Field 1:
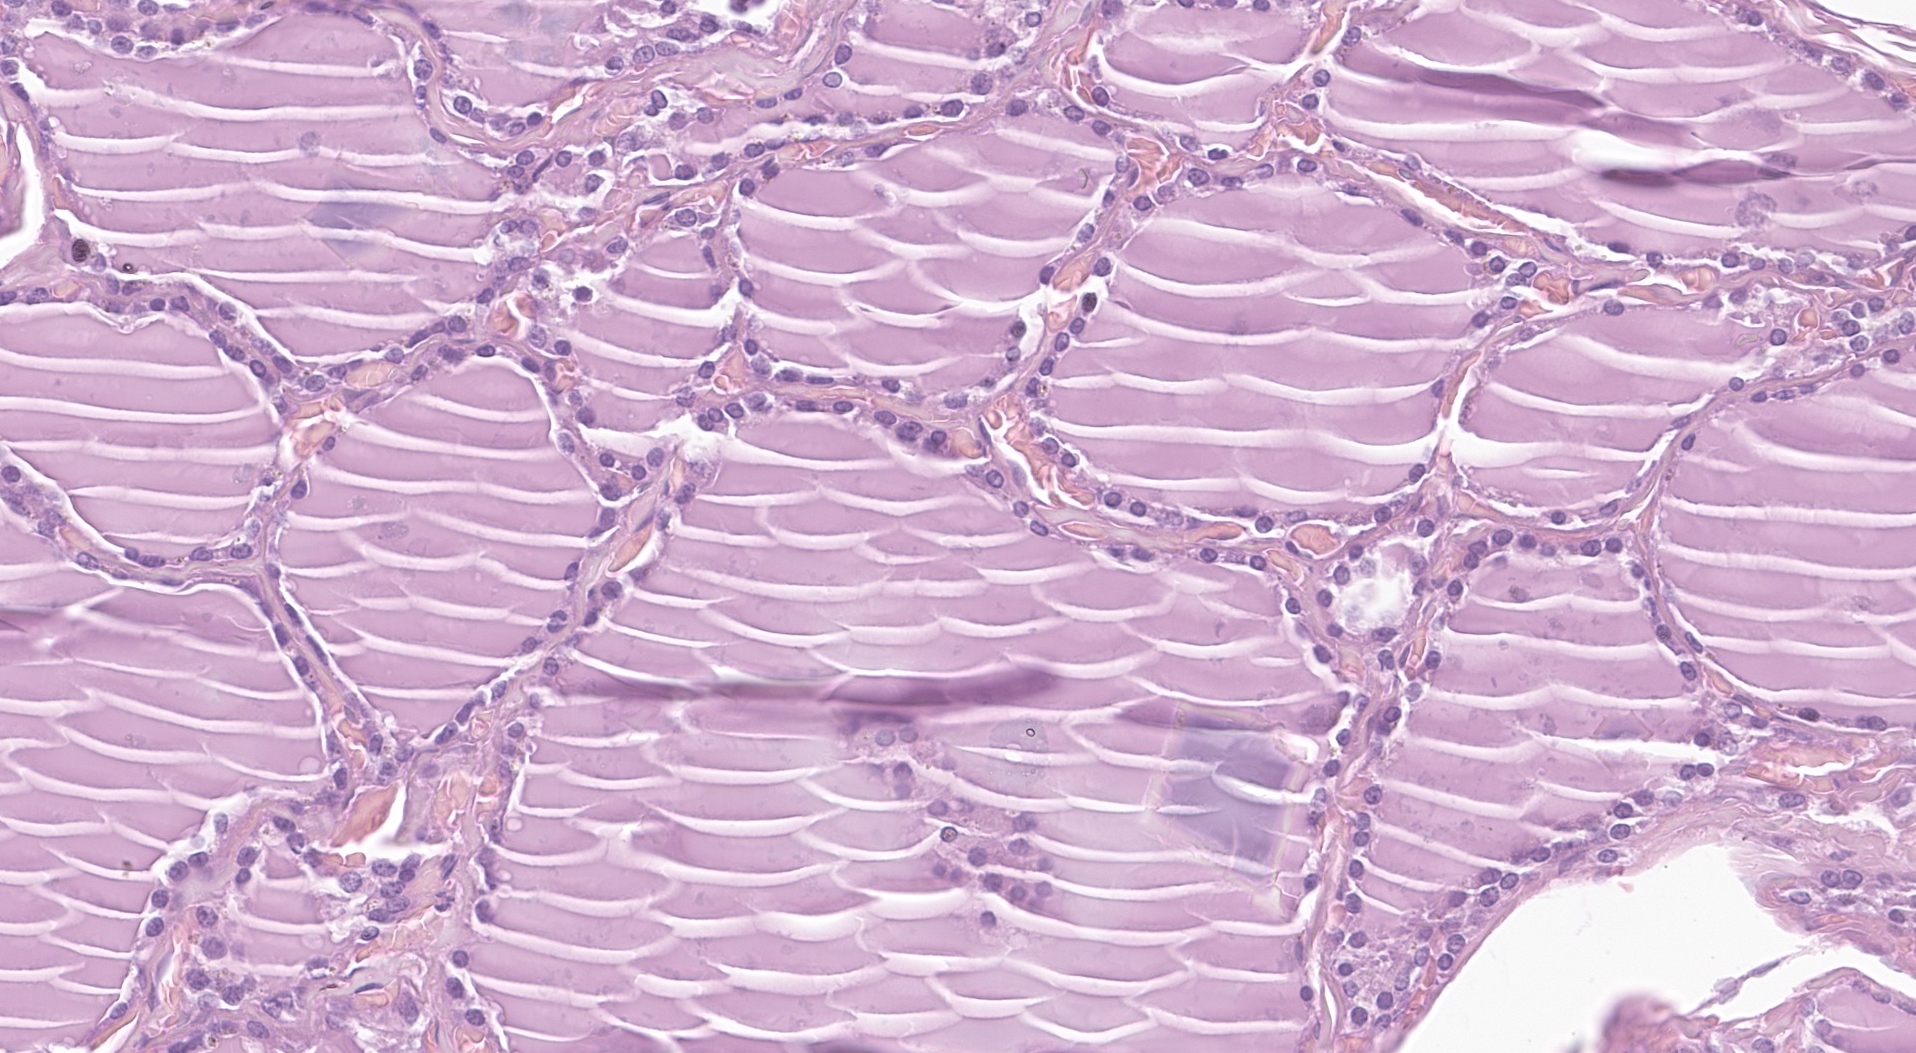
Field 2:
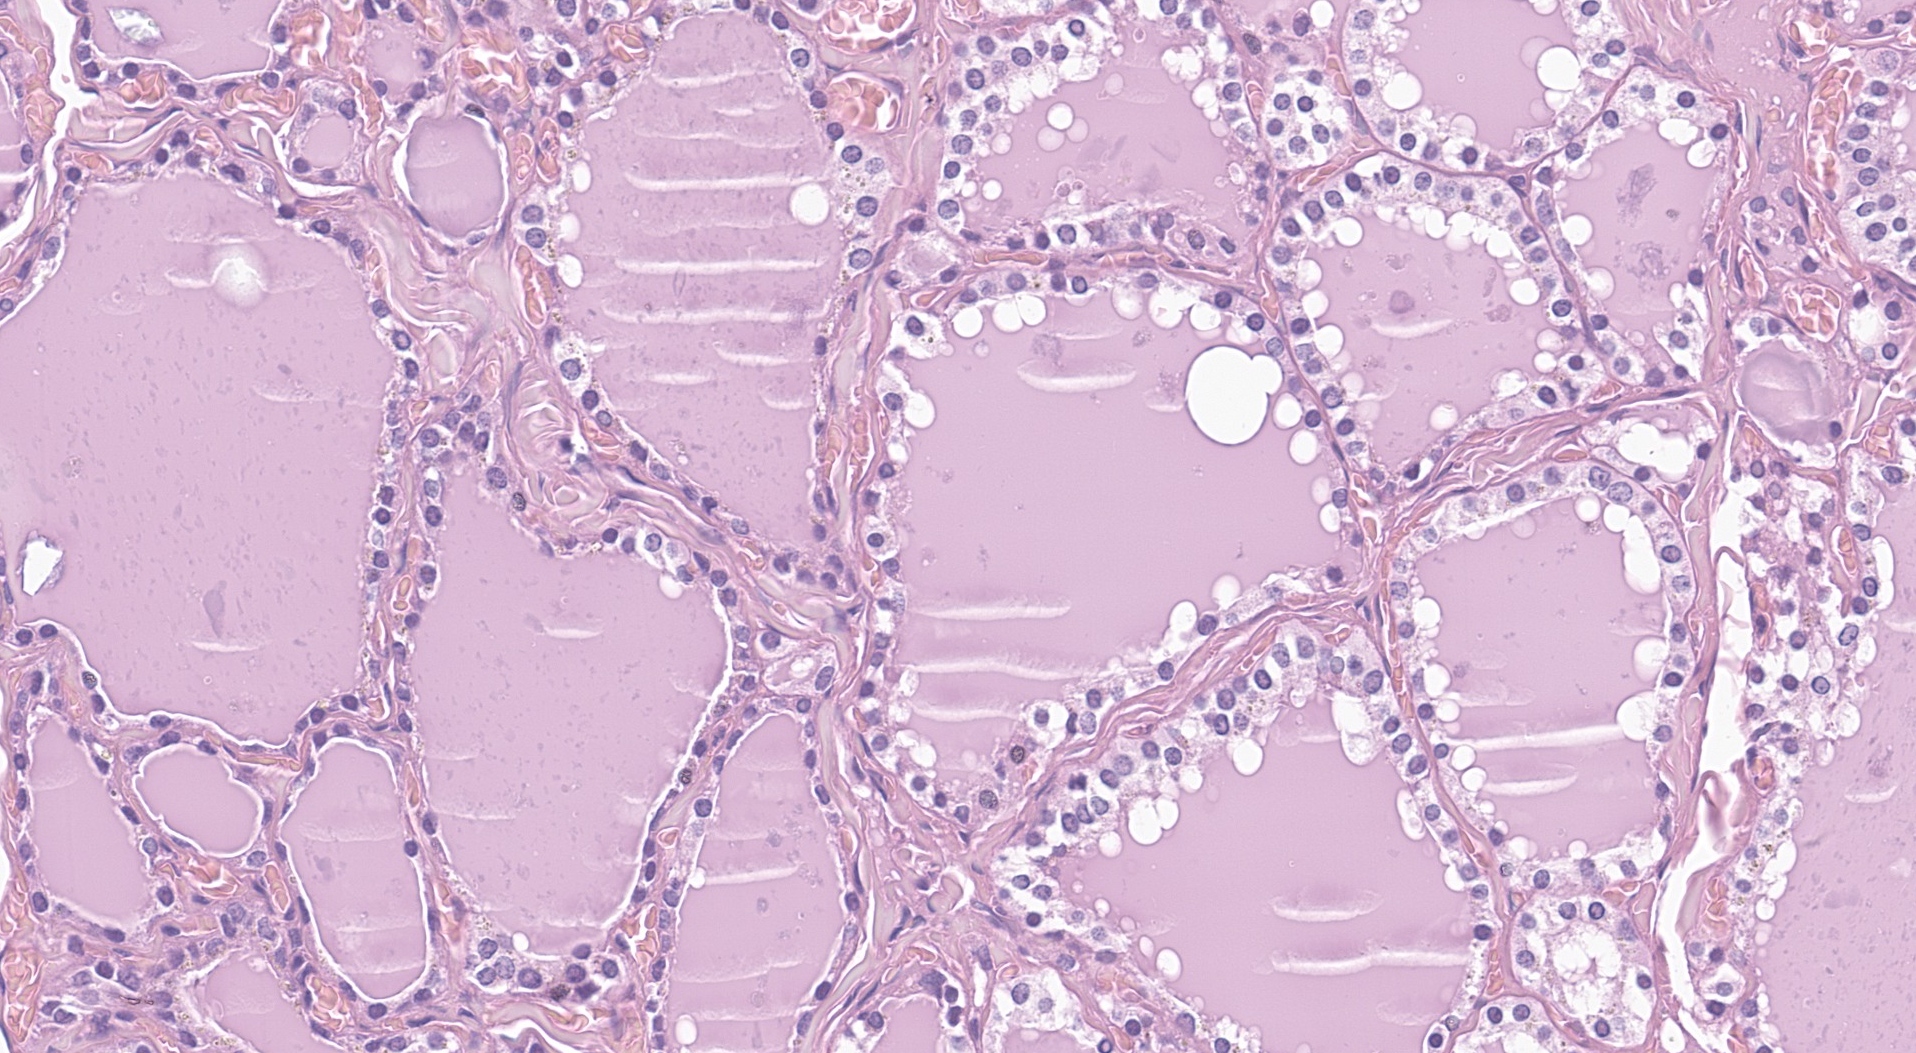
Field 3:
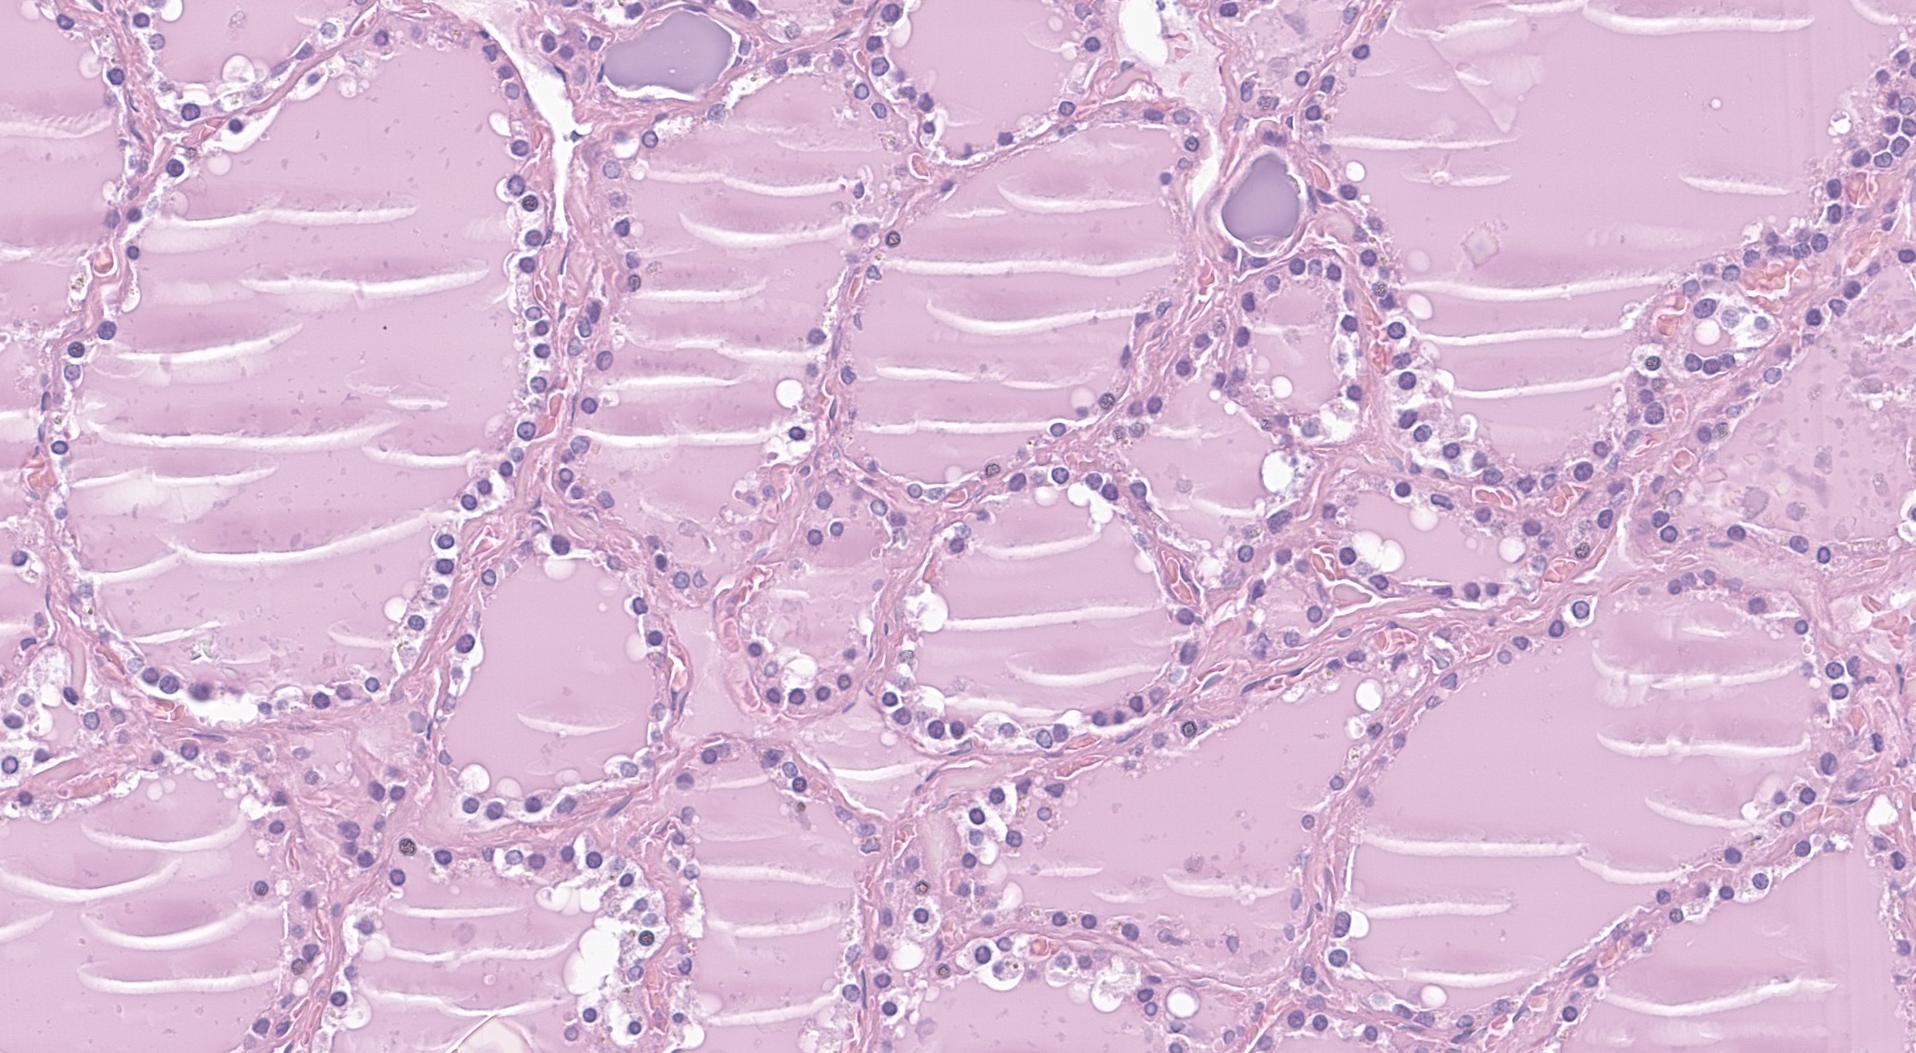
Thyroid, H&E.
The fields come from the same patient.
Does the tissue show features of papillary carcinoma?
No. This thyroid tissue does not look like papillary carcinoma.